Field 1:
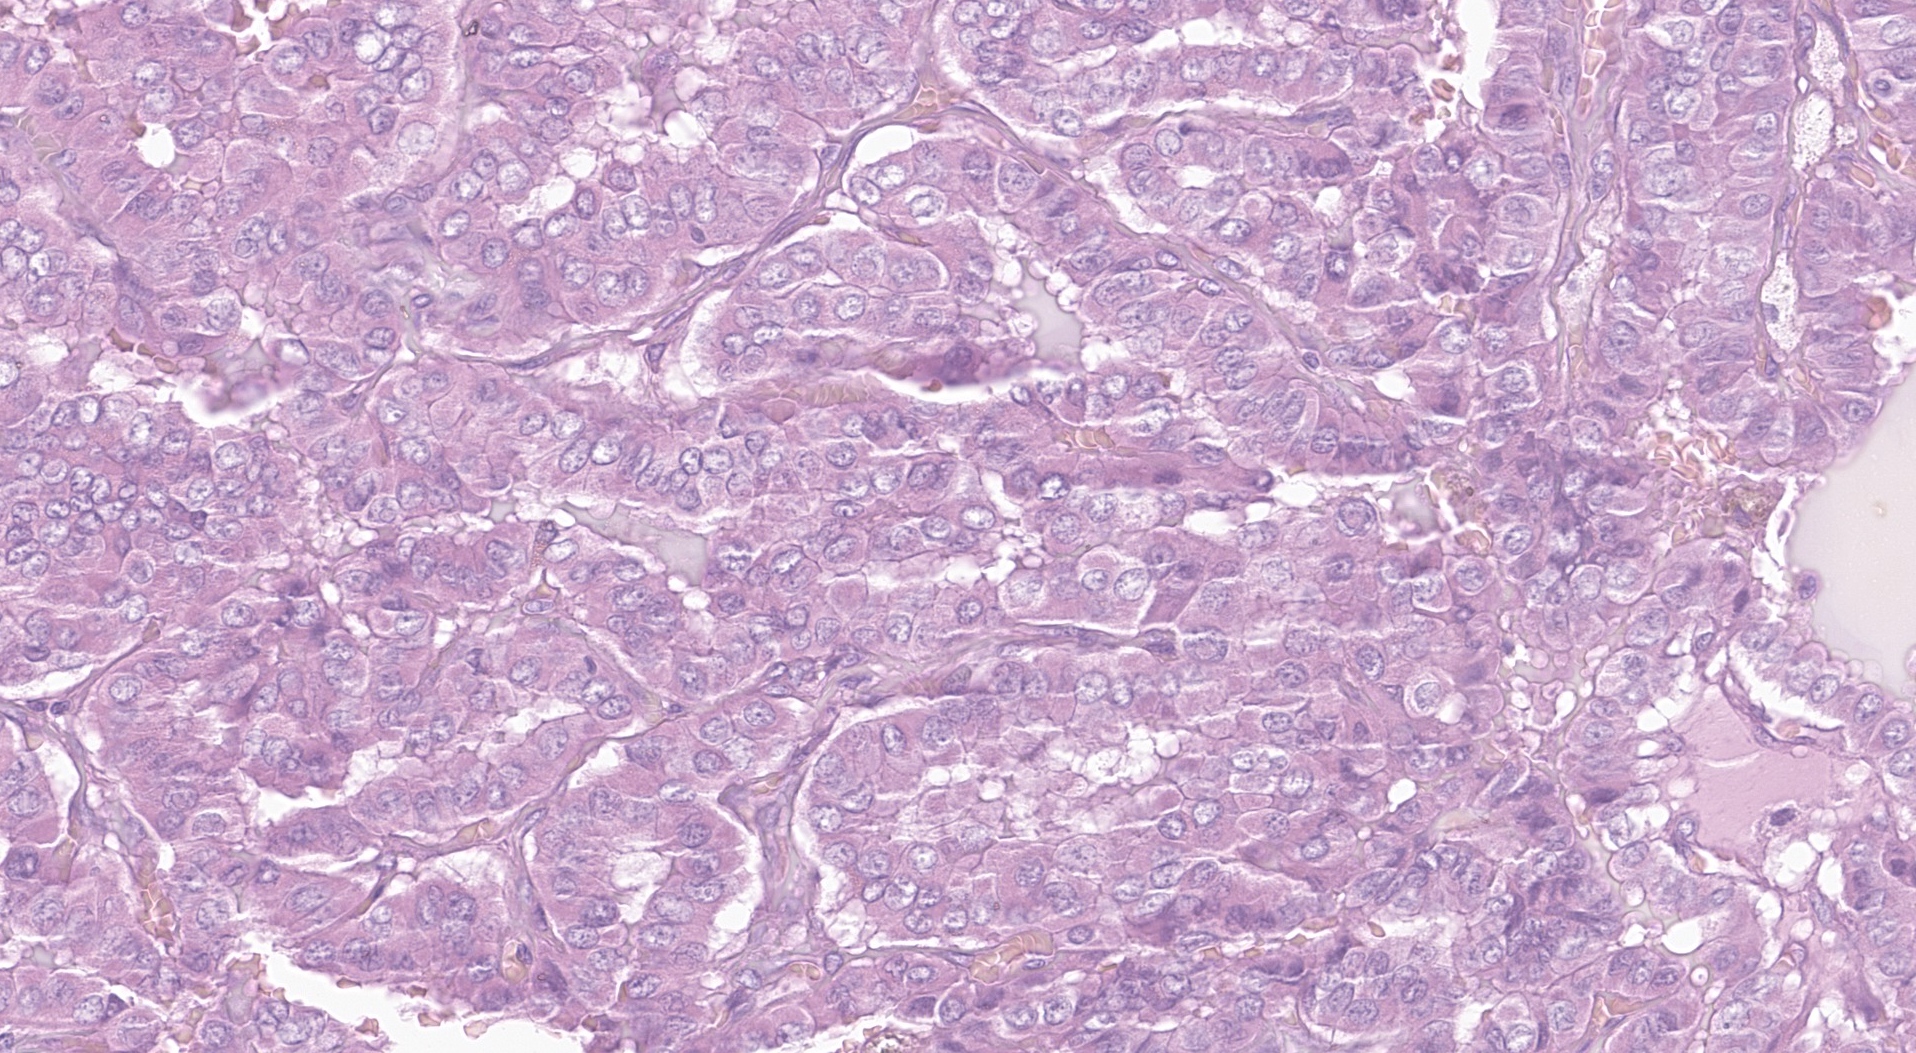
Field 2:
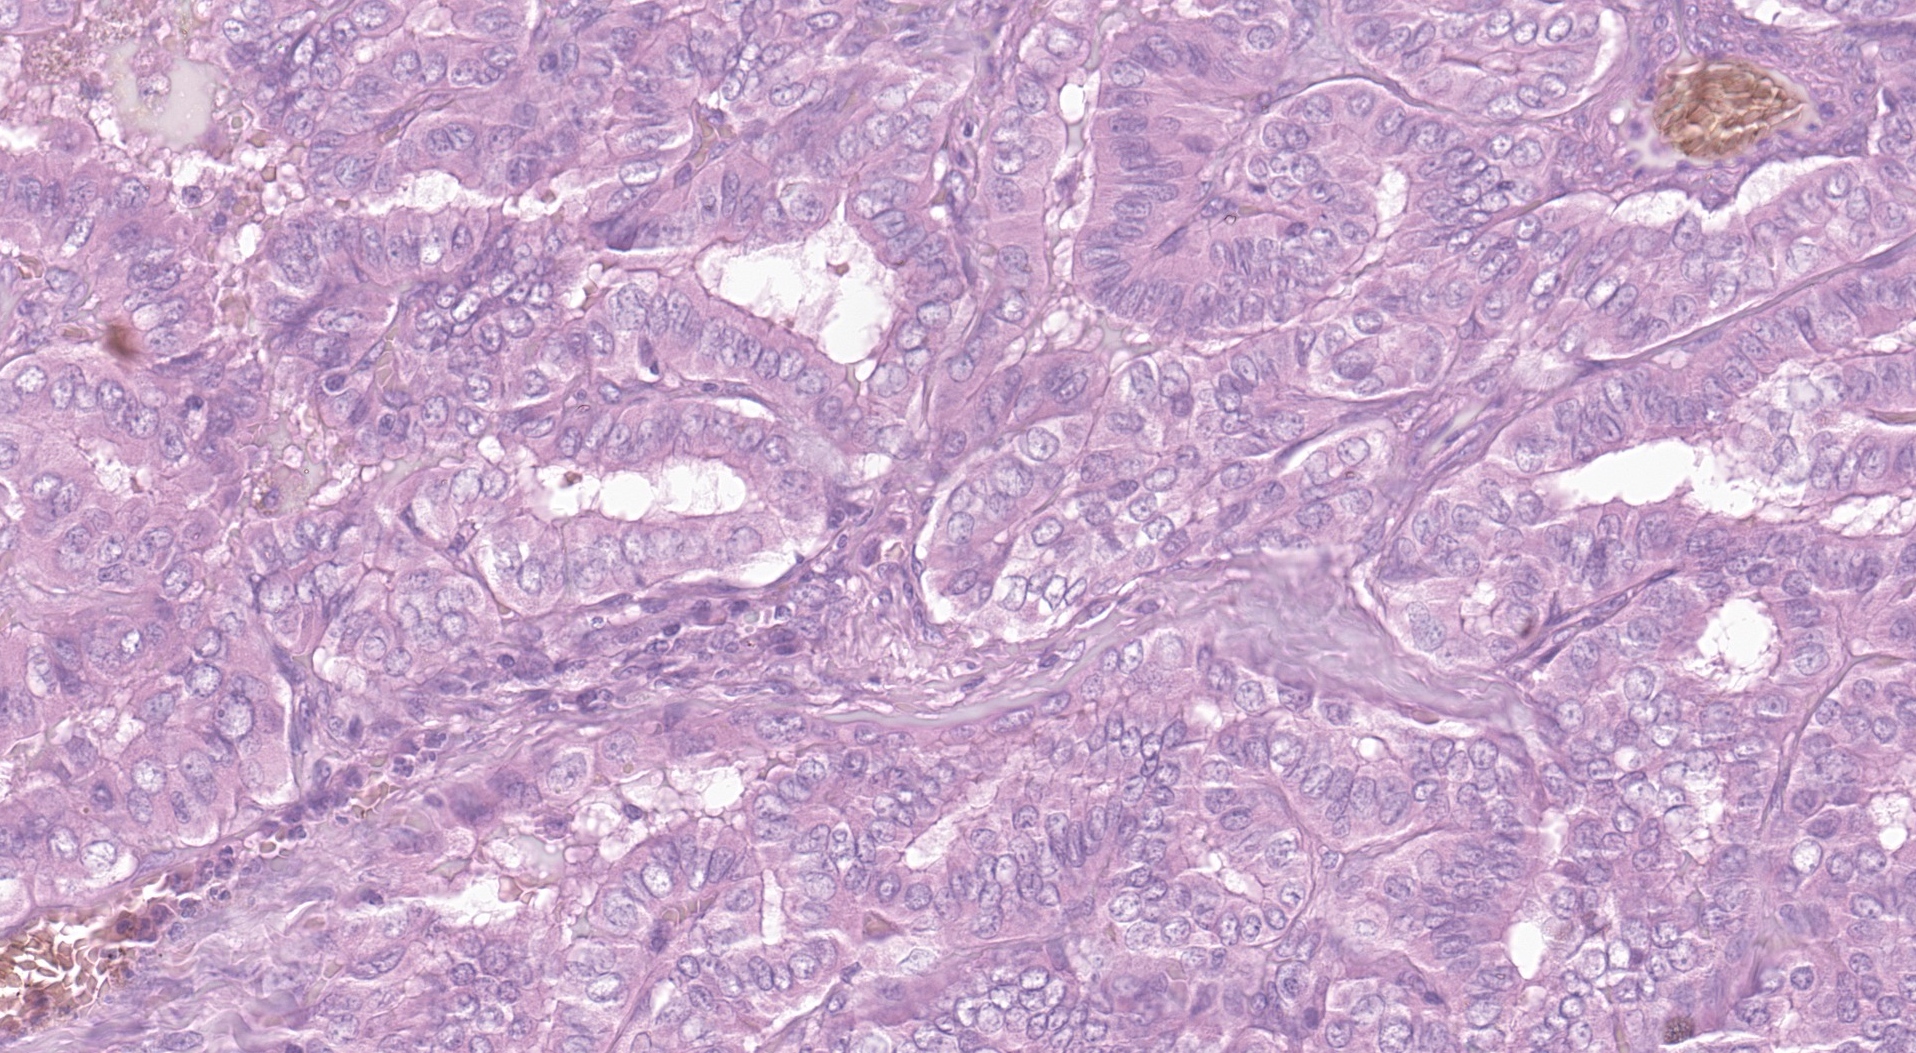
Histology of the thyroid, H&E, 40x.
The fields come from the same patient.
The appearance is that of papillary thyroid carcinoma.